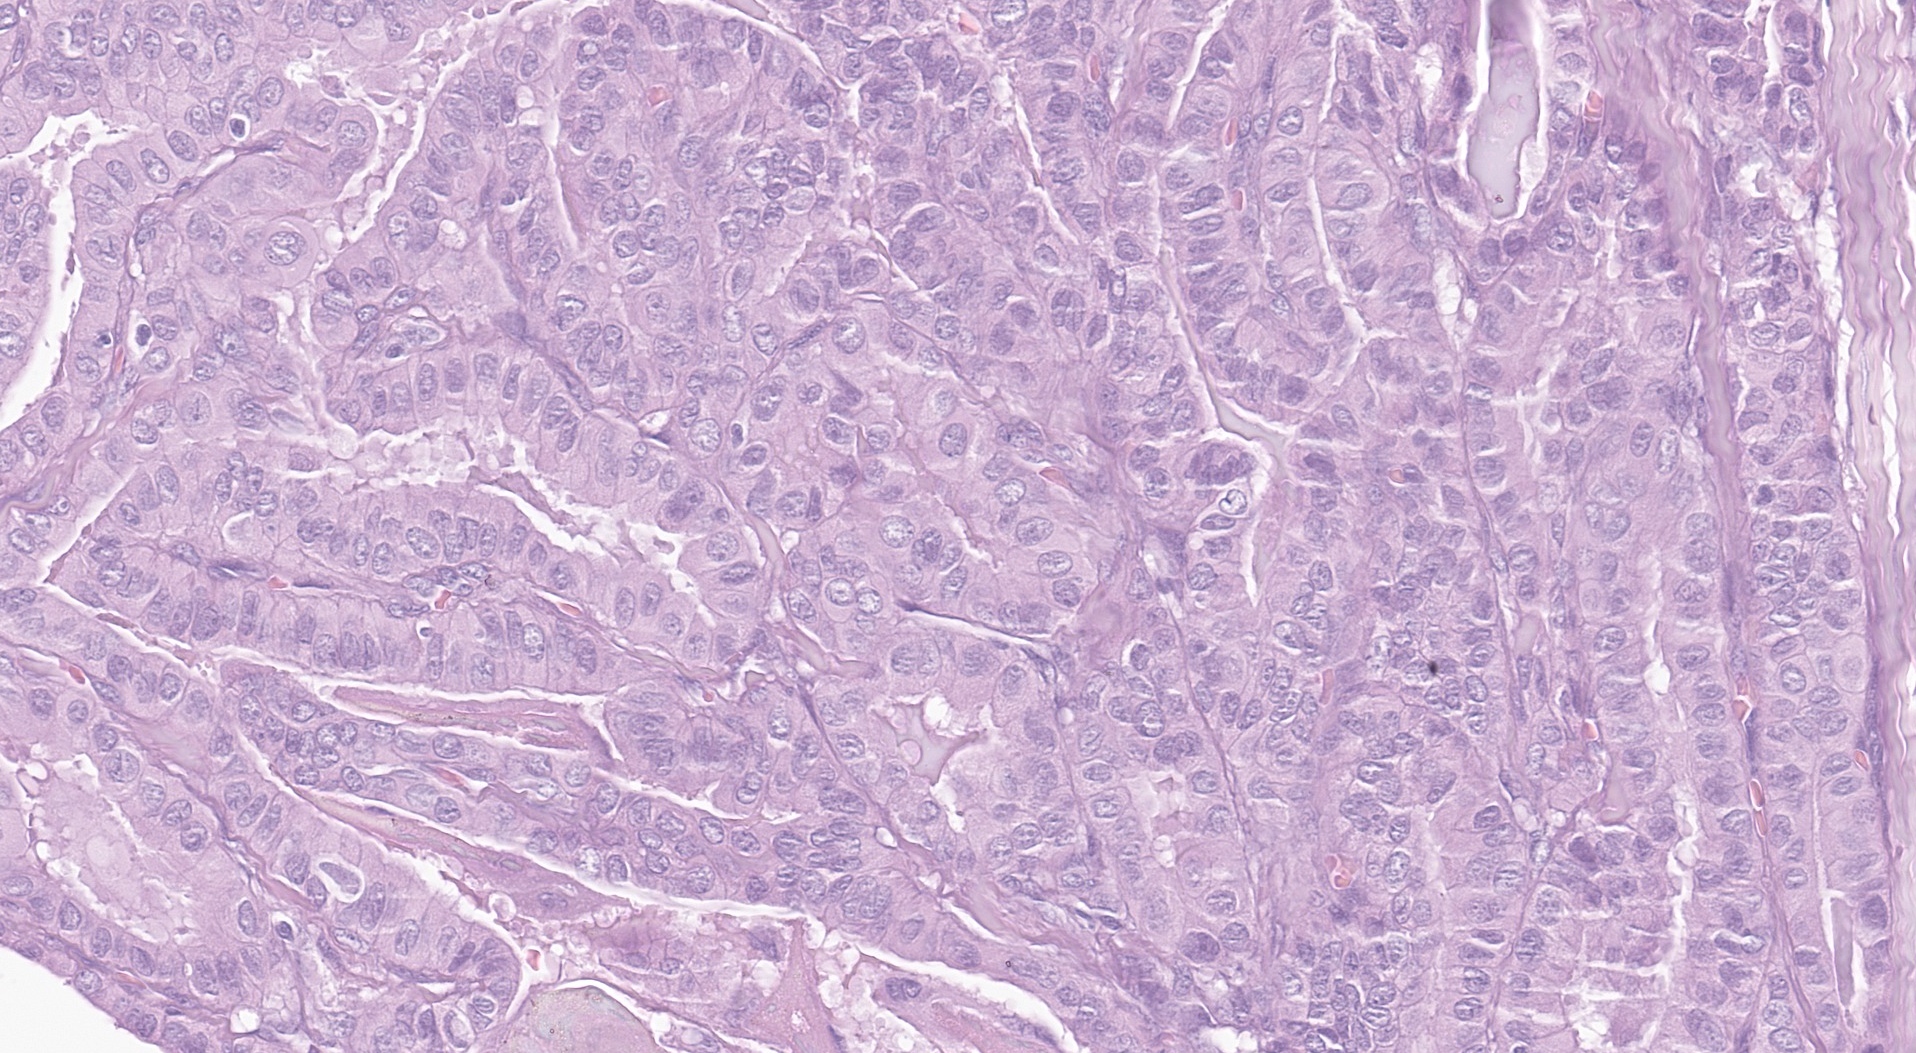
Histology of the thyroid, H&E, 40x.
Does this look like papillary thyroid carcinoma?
Yes. The tissue shows features of papillary thyroid carcinoma.